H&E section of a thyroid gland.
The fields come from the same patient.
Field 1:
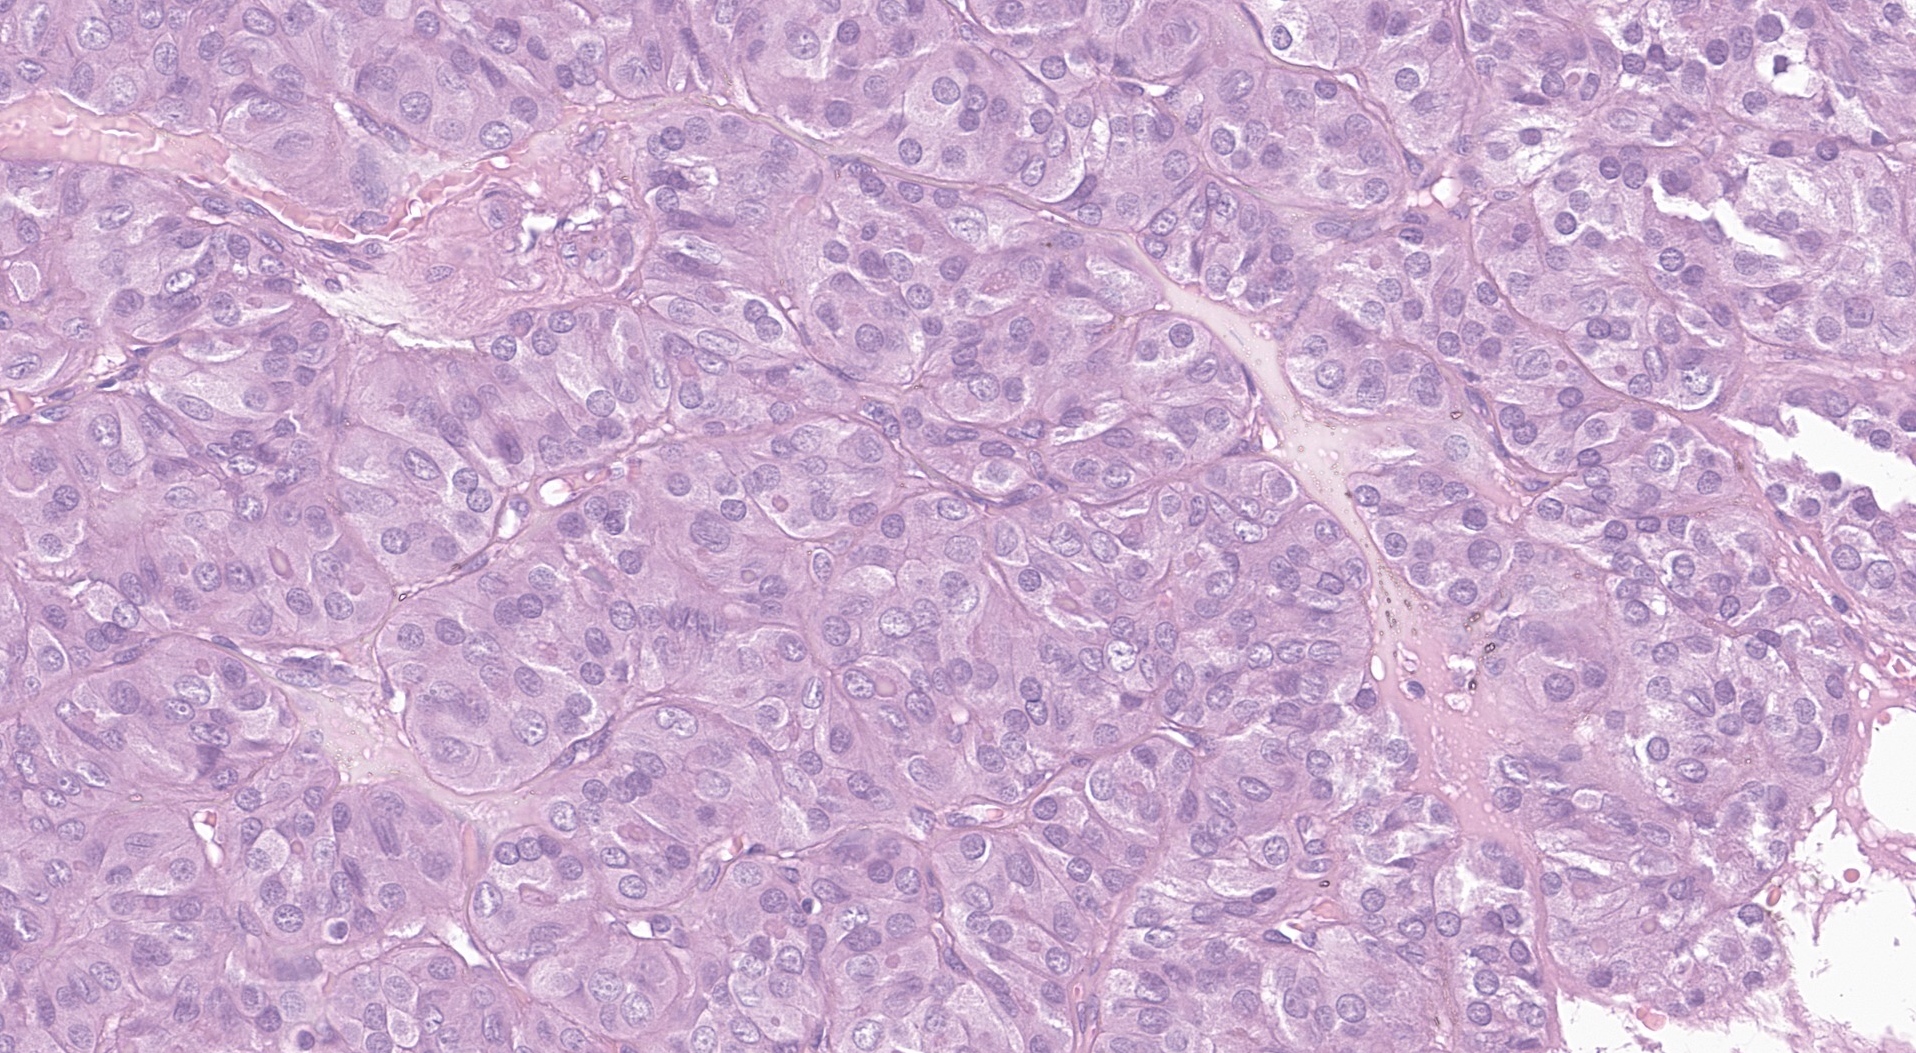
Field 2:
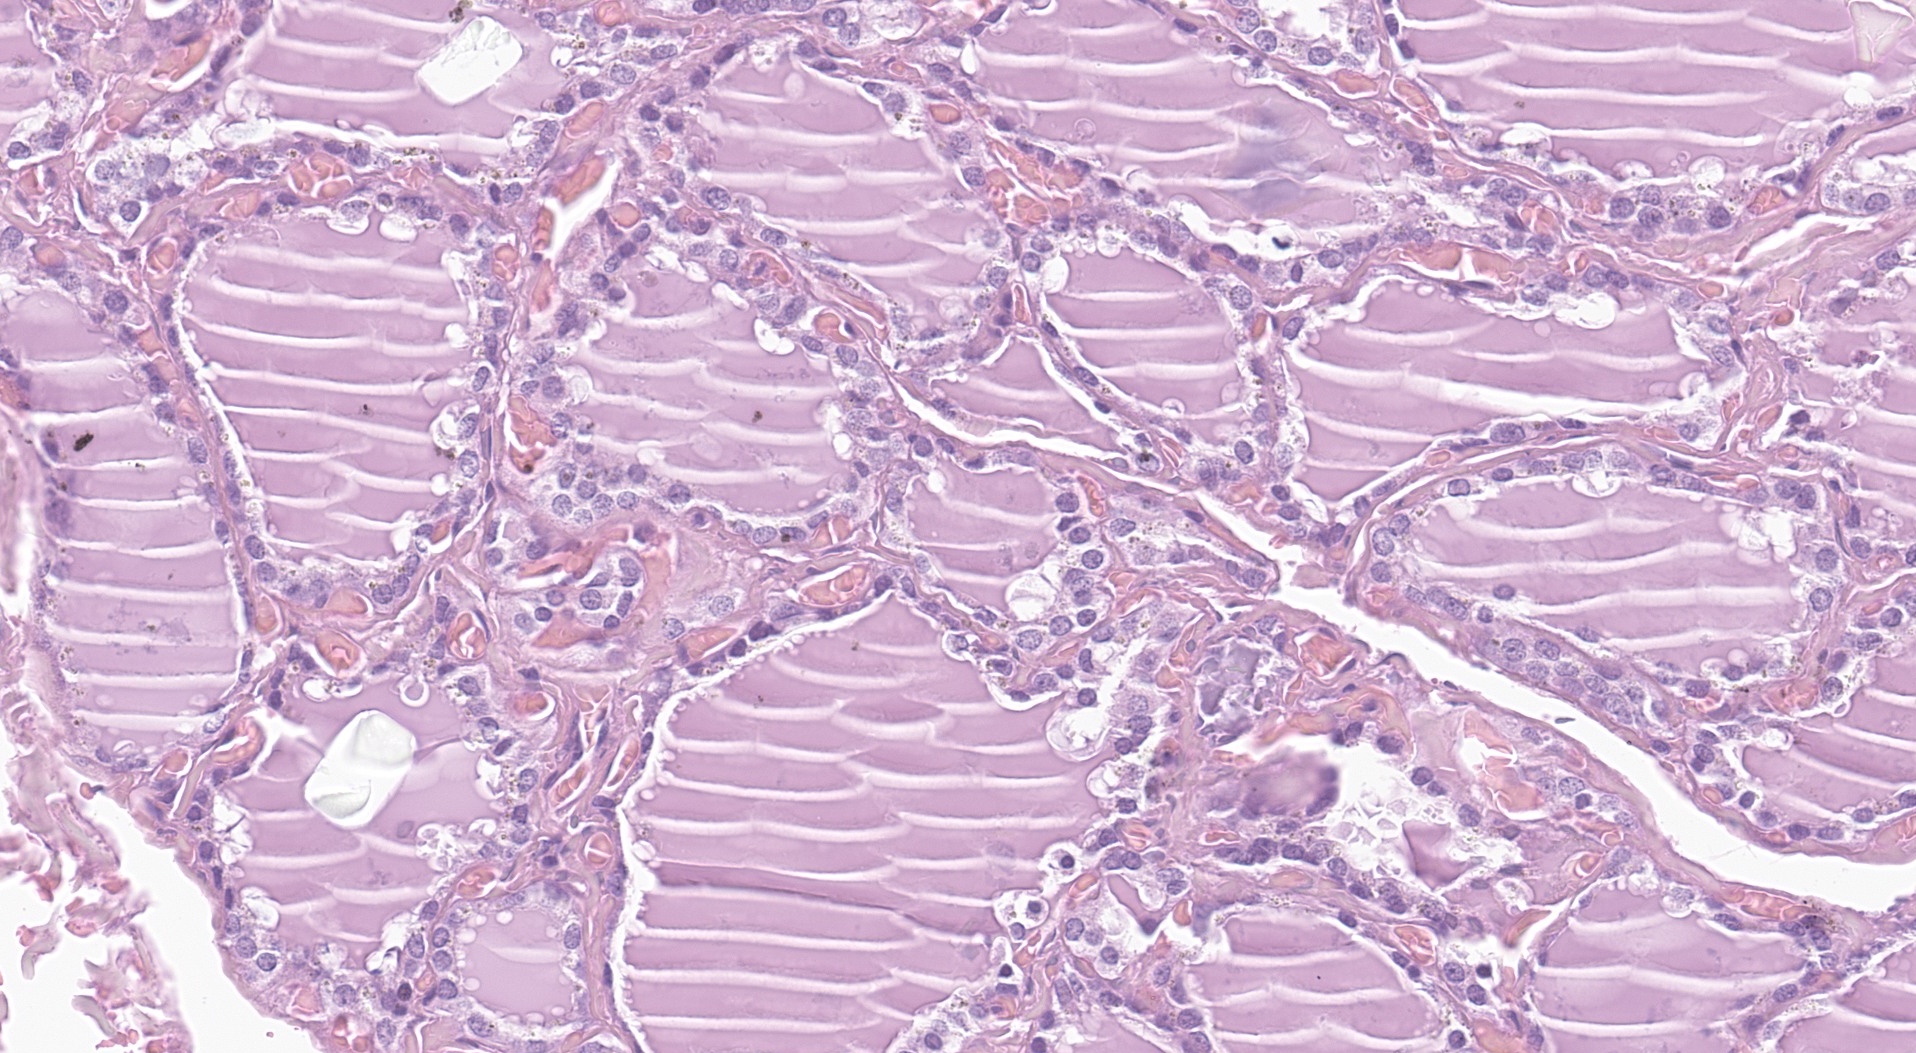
Field 1: features of papillary thyroid carcinoma.
Field 2: no features of papillary thyroid carcinoma.